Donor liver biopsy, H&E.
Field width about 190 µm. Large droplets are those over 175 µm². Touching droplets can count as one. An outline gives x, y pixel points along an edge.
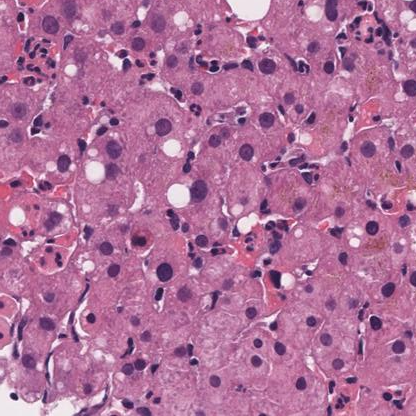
Fat droplets take up about 3% of the tissue in this field, only small droplets, about 50 in all.